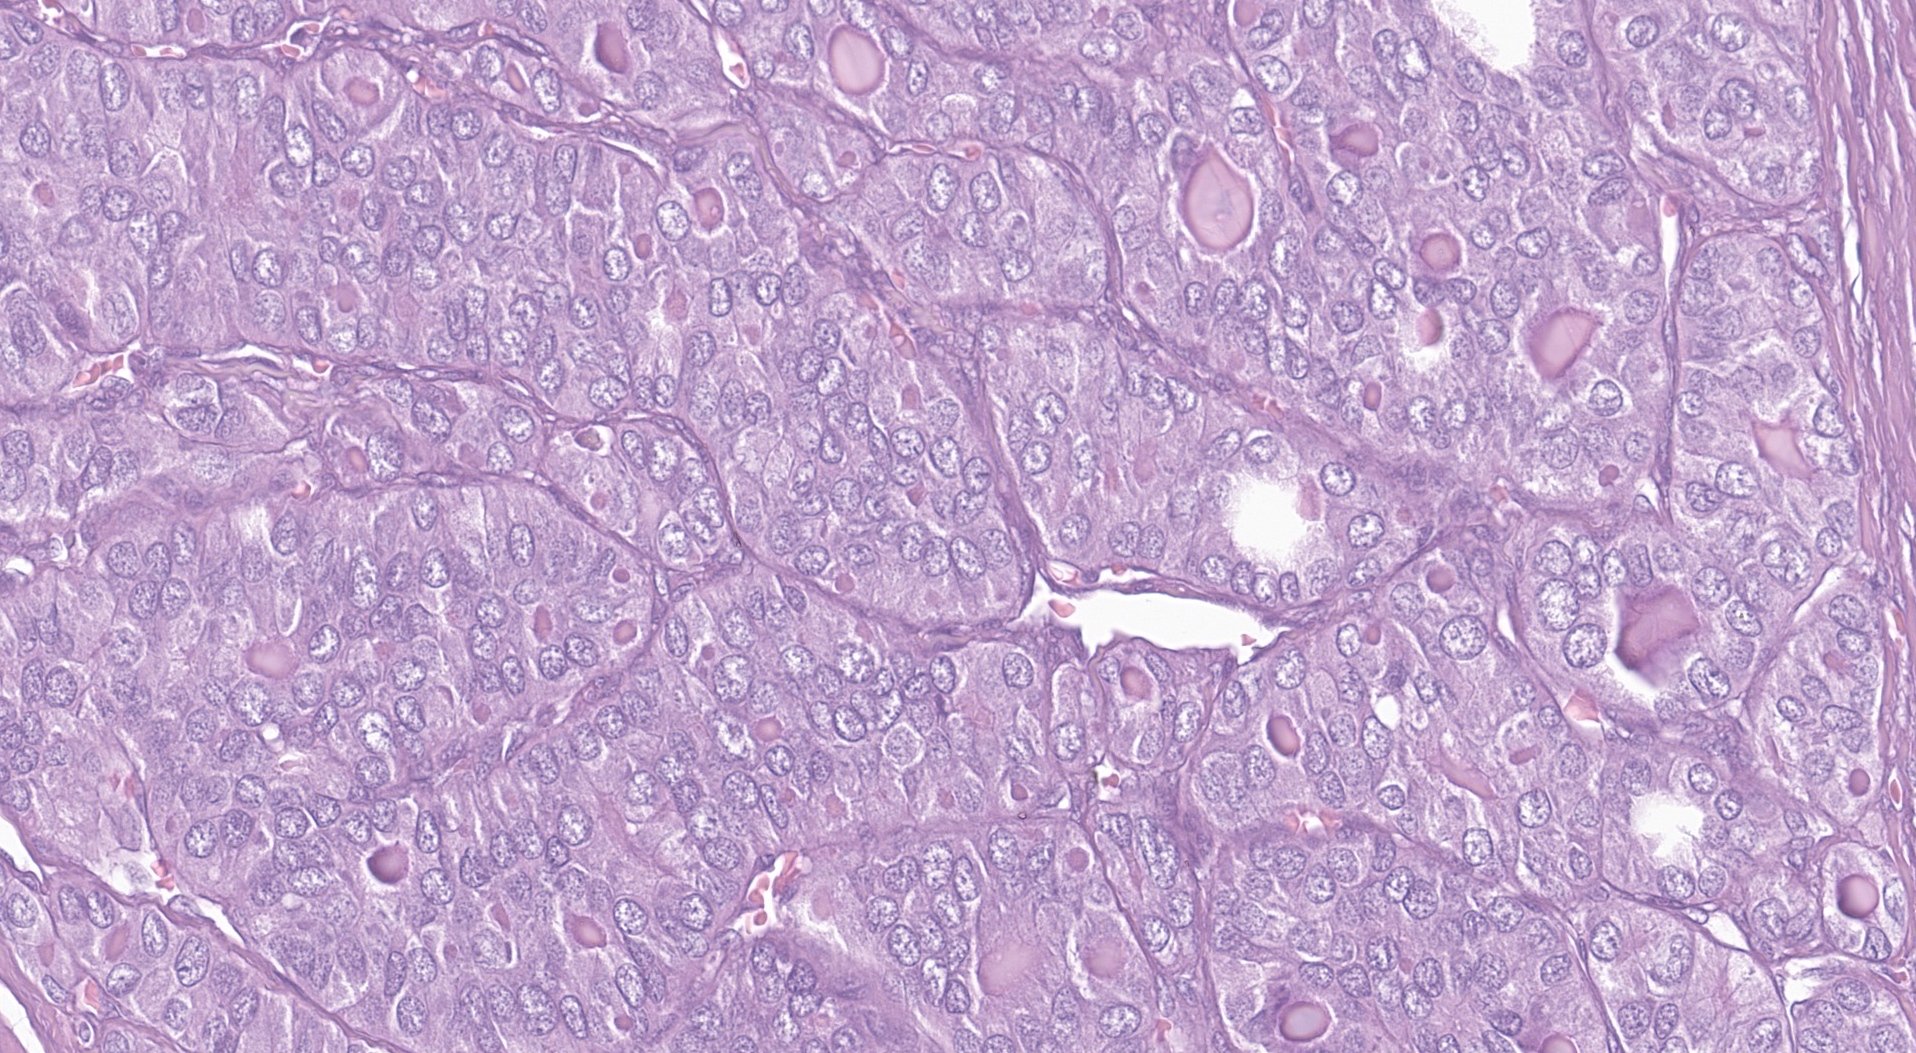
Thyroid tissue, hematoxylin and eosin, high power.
Impression: consistent with papillary carcinoma.